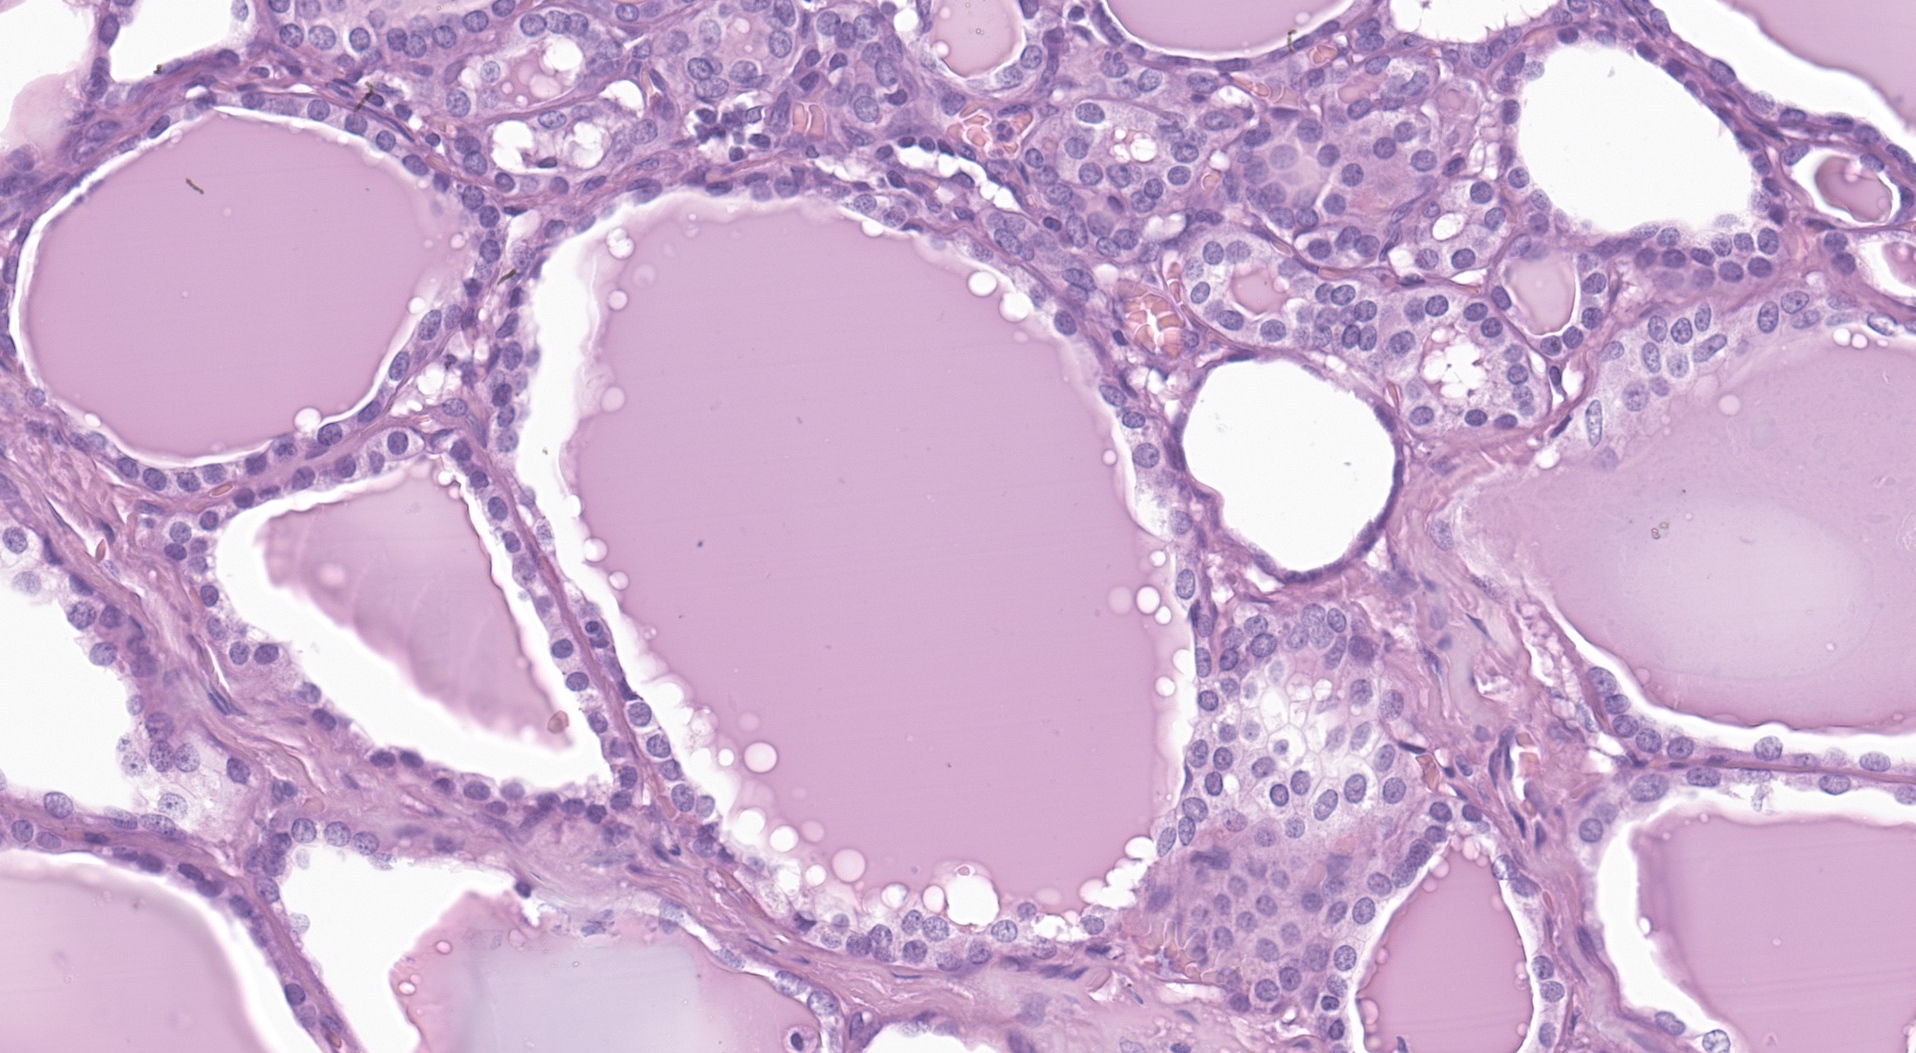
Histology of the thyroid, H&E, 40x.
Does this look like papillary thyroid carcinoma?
No. There are no features of papillary thyroid carcinoma.